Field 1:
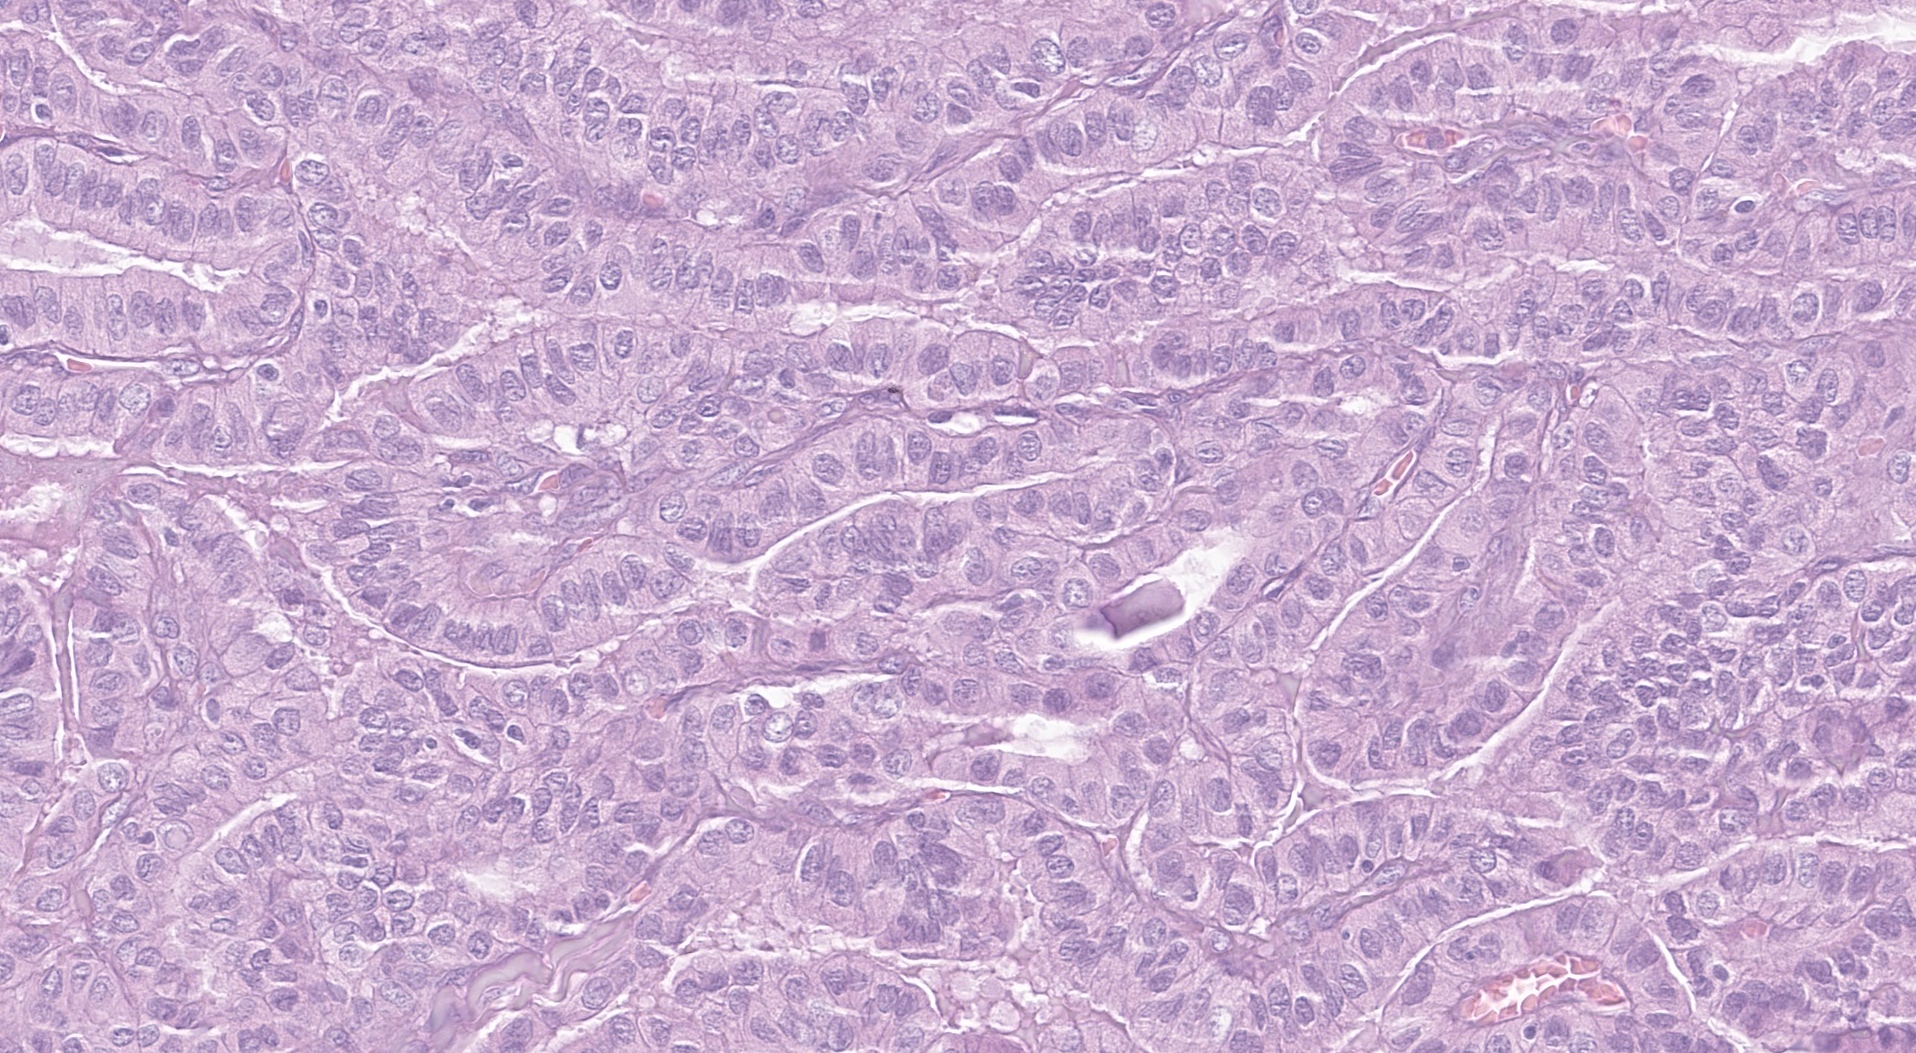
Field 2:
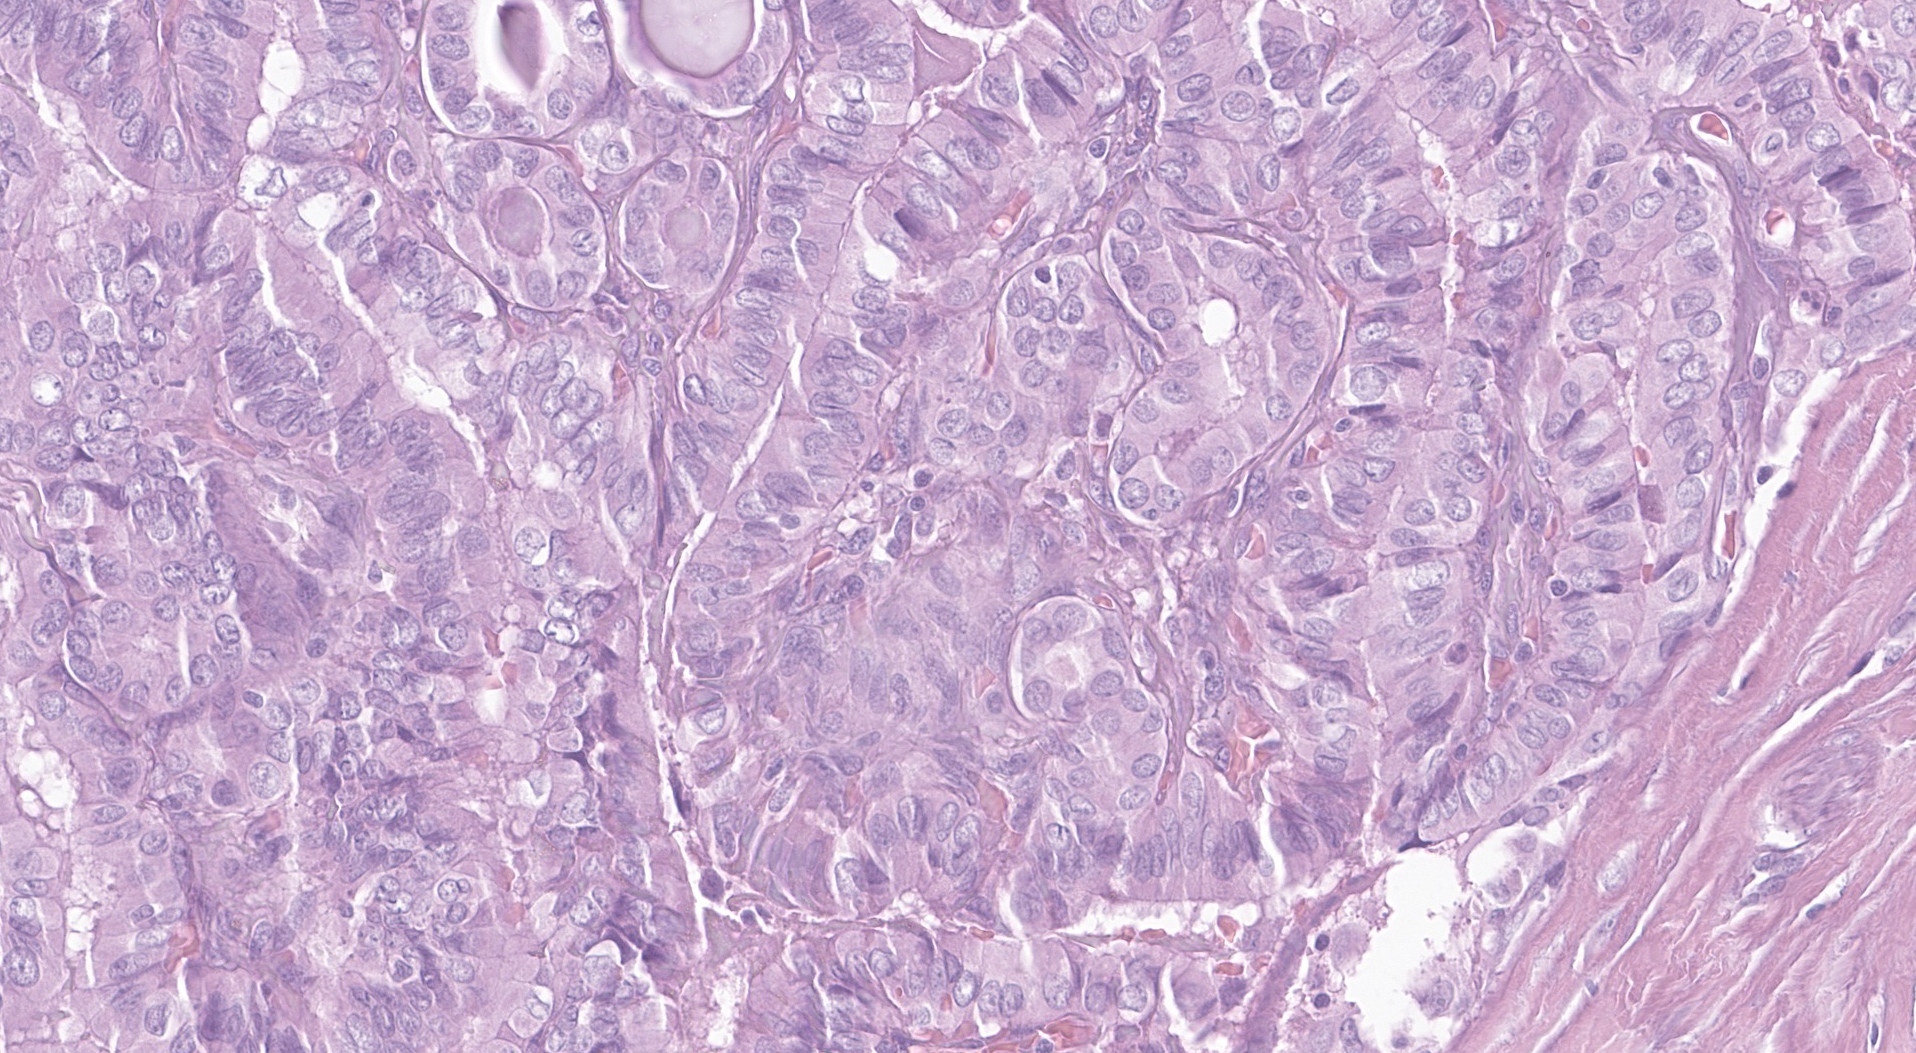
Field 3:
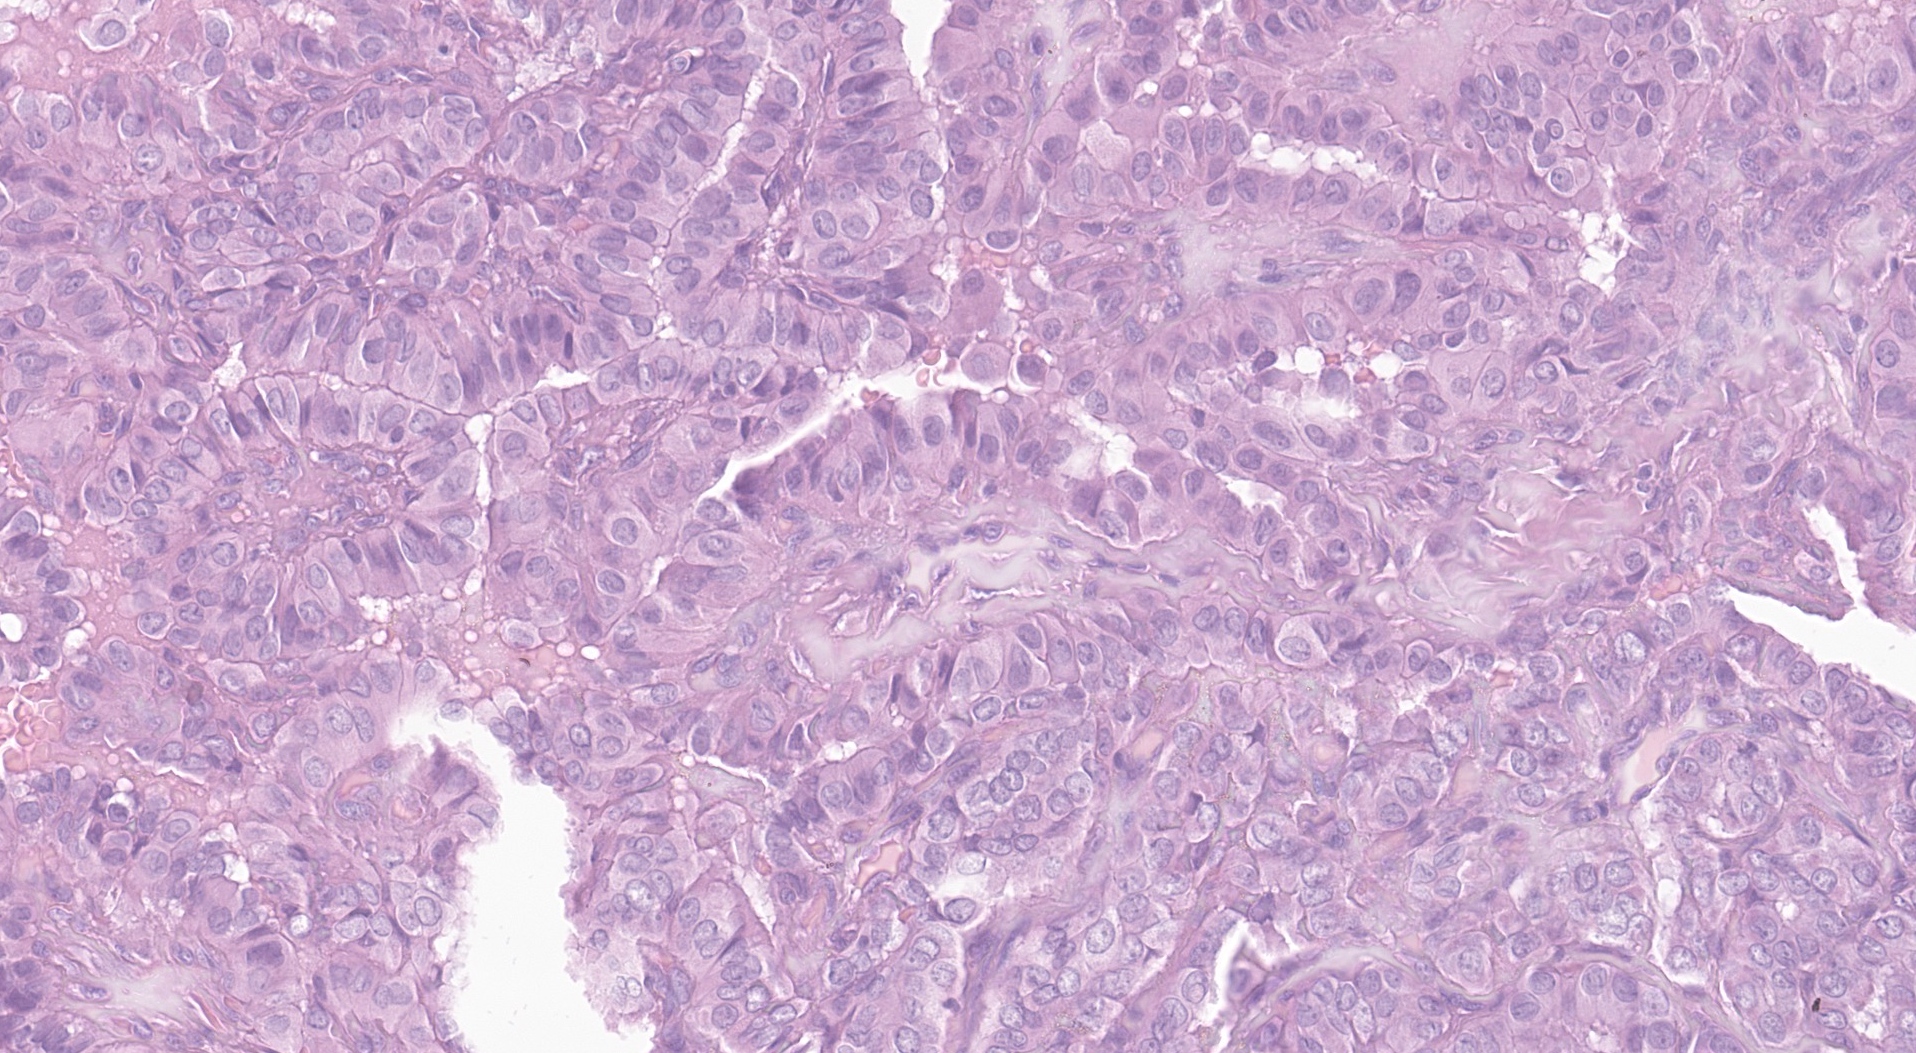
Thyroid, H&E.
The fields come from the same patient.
Field 1: features of papillary thyroid carcinoma.
Field 2: features of papillary thyroid carcinoma.
Field 3: features of papillary thyroid carcinoma.